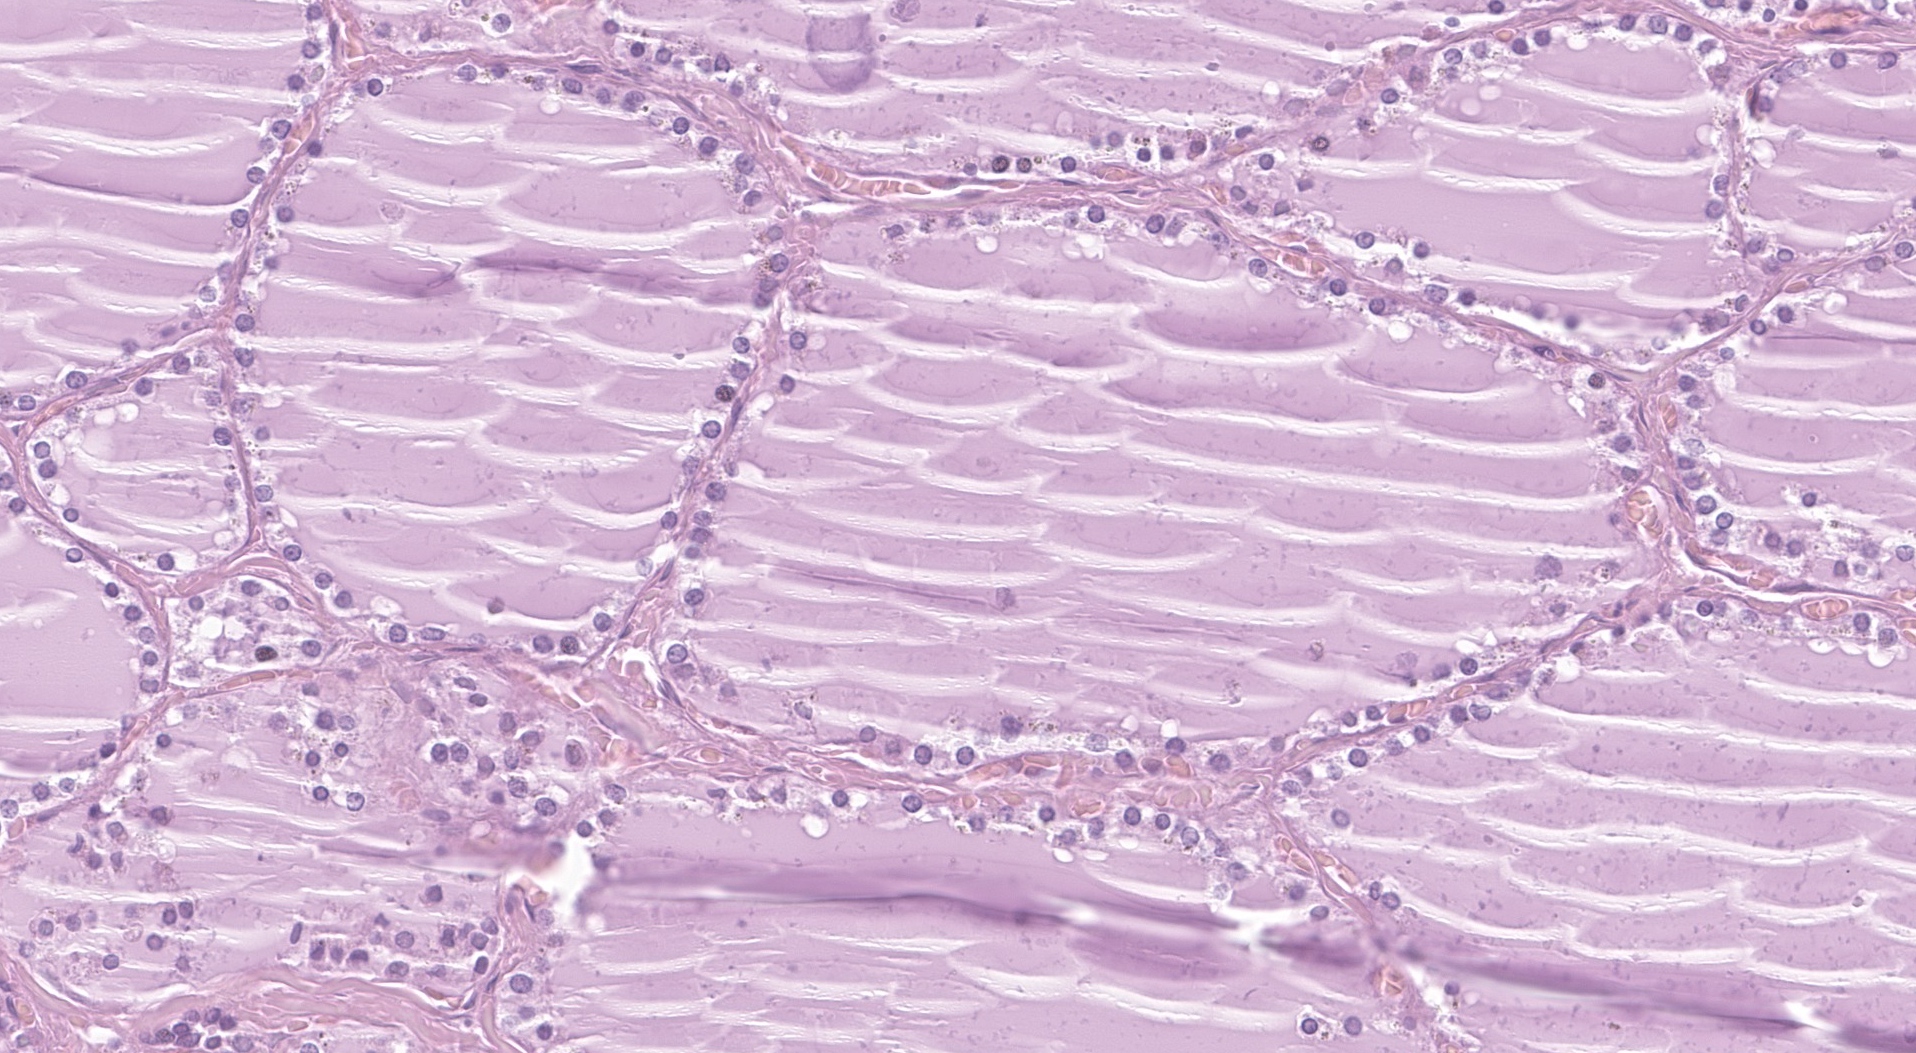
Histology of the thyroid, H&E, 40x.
Microscopy: thyroid tissue without features of papillary carcinoma.